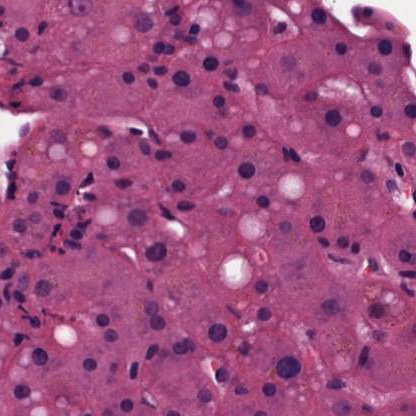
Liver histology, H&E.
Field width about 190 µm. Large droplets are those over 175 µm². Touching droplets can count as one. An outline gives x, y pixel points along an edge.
Fat droplets take up about 2.6% of the tissue in this field, only small droplets, about 35 in all.